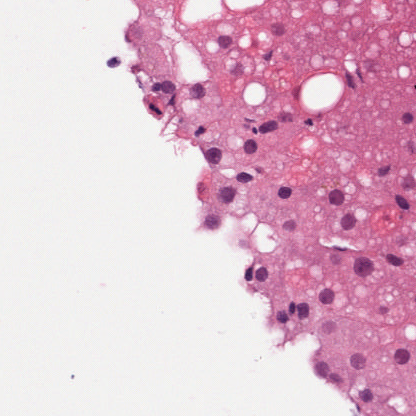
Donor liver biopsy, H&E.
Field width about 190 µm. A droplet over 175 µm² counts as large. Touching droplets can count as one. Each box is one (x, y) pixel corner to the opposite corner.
Fat droplets take up about 9% of the tissue in this field, a mix of large and small droplets: 3 large fat droplets (about 3% of the tissue) and about 40 small fat droplets.
The large fat droplets:
(174, 44) to (206, 81)
(179, 0) to (221, 28)
(302, 77) to (342, 107)